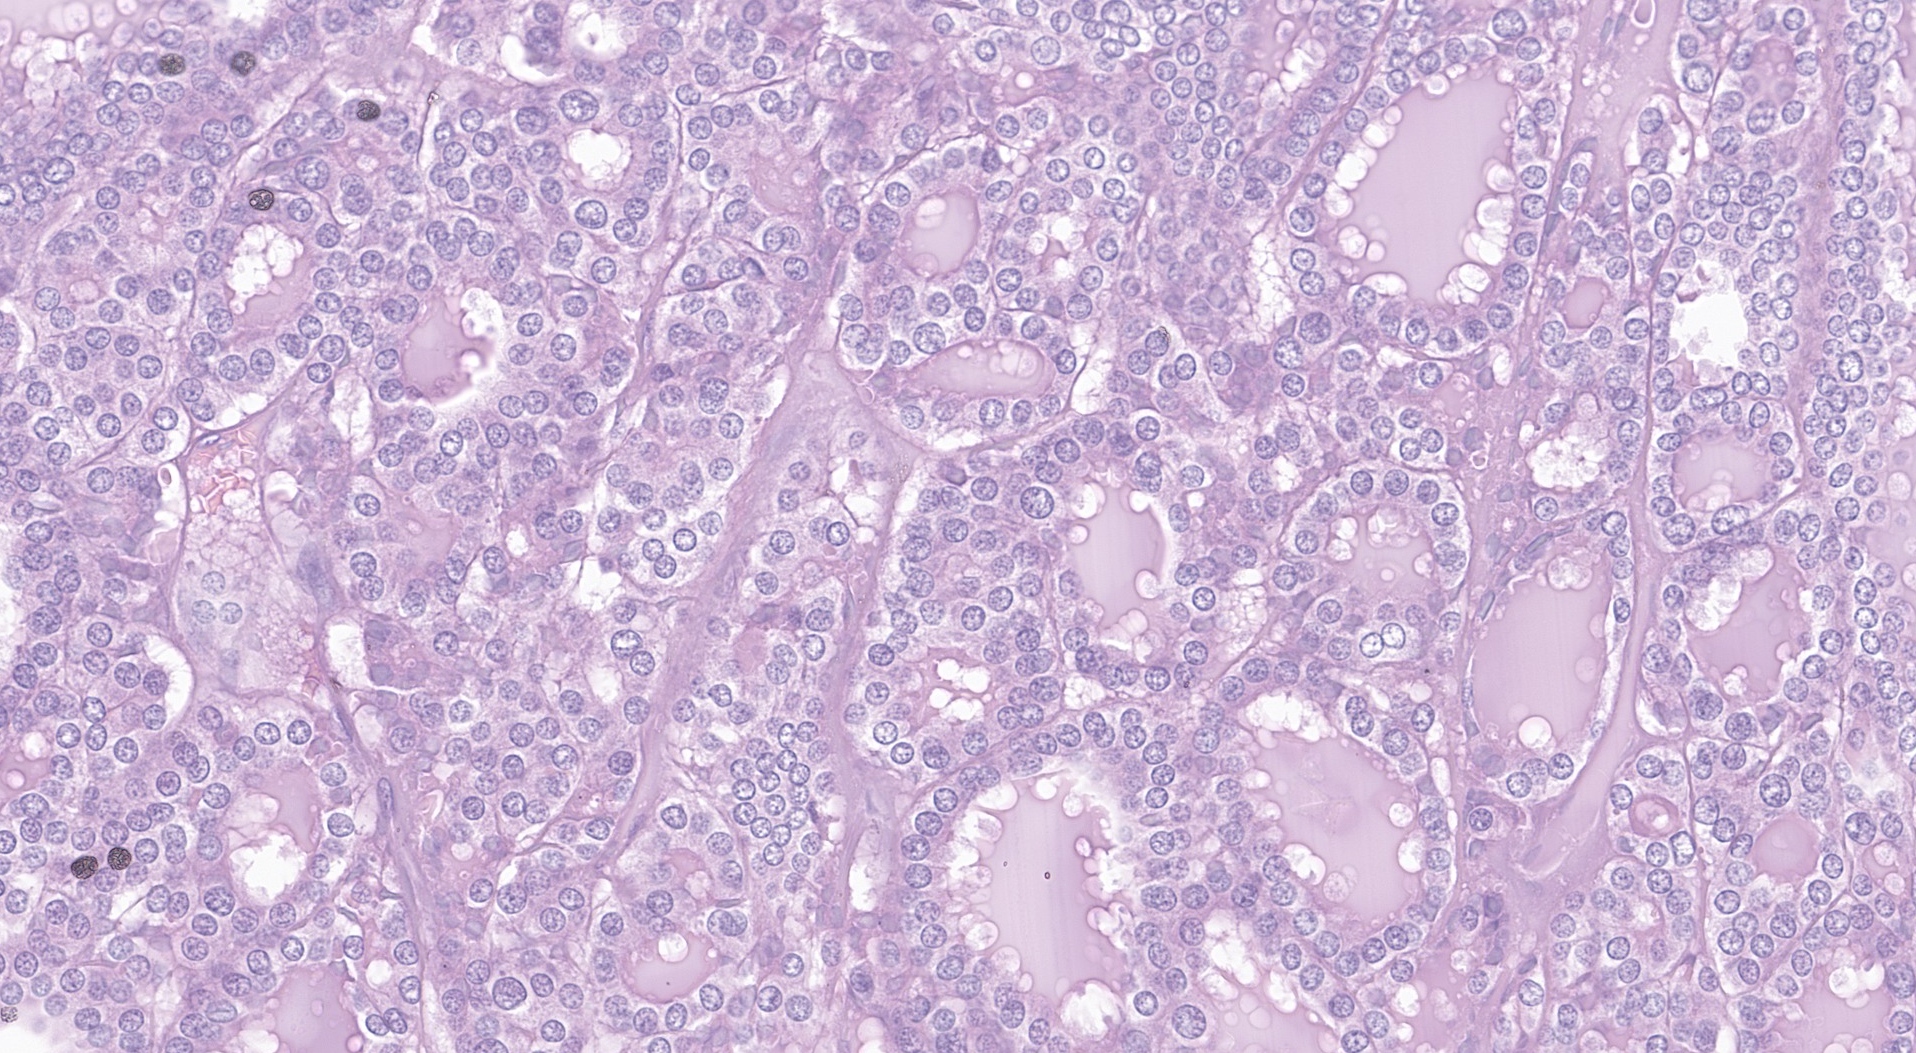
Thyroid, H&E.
Microscopy: consistent with papillary carcinoma.